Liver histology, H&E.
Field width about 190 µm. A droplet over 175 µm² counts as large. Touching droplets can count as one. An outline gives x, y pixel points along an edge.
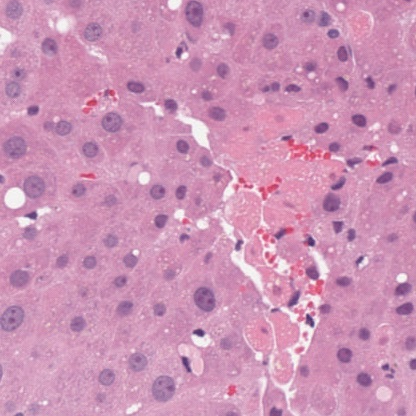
Fat droplets take up about 1.1% of the tissue in this field, only small droplets, about 40 in all.